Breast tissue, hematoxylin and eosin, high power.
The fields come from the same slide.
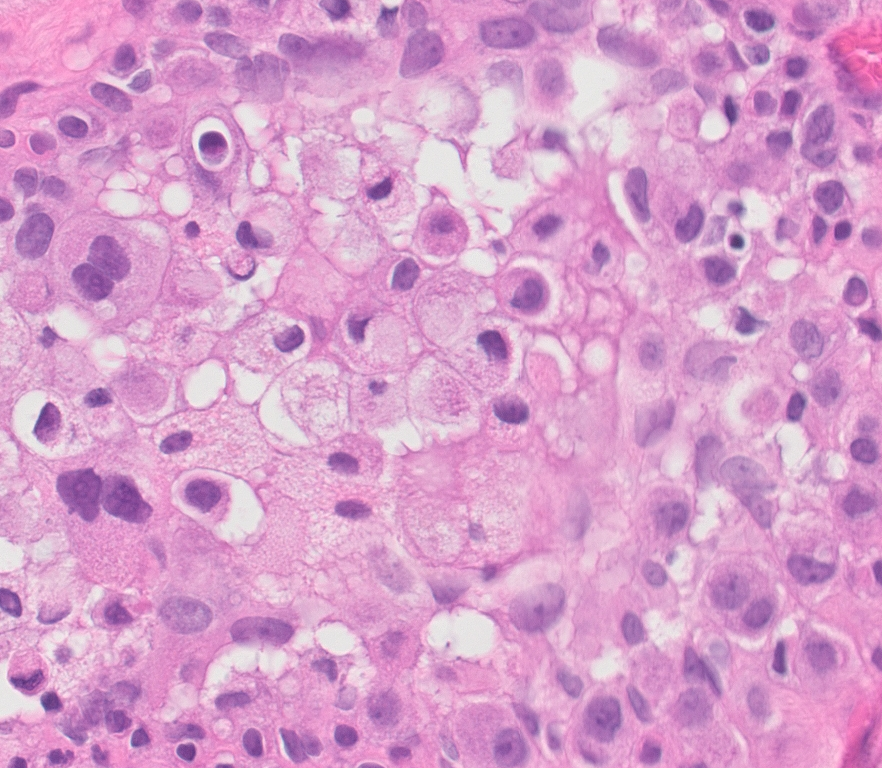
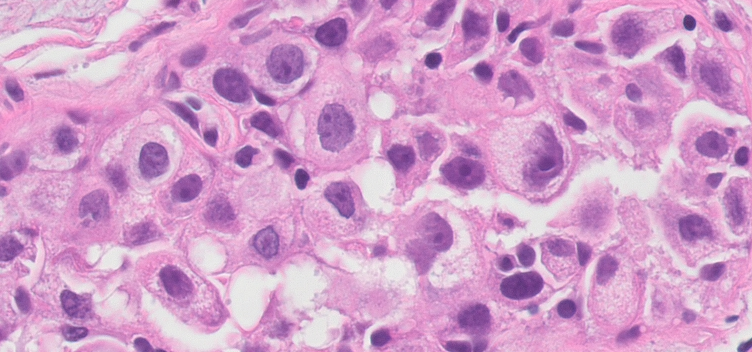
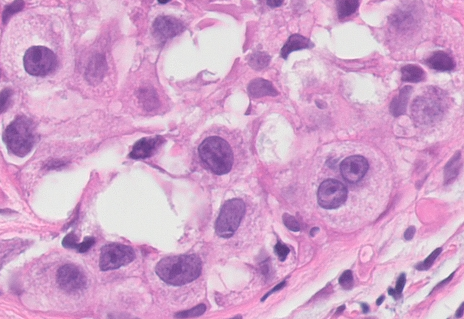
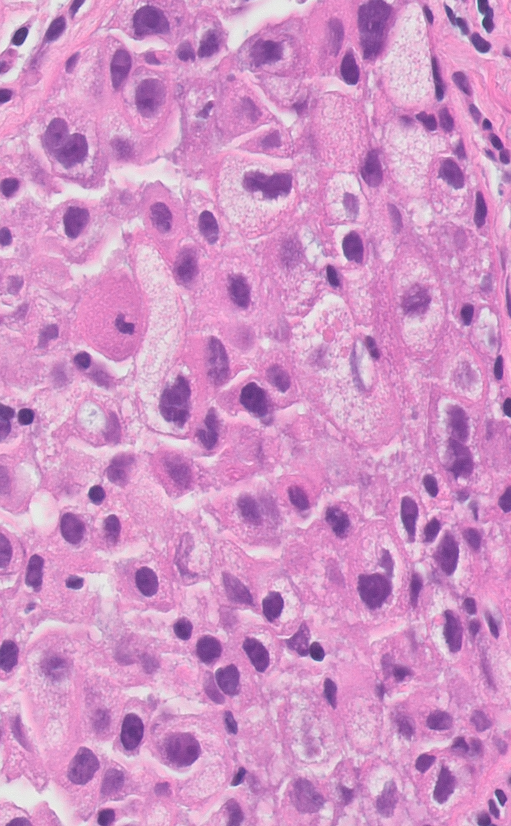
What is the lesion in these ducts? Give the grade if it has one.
Ductal carcinoma in situ (DCIS).
Intermediate grade.